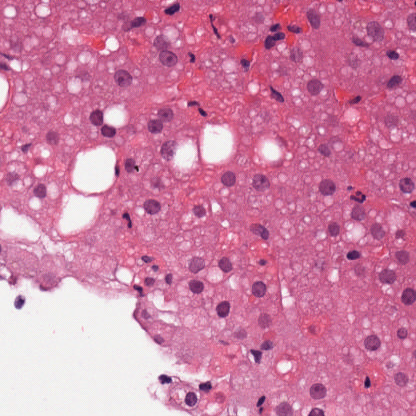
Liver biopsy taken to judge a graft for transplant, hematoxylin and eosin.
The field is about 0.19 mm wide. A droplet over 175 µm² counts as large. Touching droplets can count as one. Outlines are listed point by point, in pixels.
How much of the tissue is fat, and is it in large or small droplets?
About 9%.
A mix of large and small droplets: 4 large droplets (about 3% of the tissue) and about 105 small droplets.